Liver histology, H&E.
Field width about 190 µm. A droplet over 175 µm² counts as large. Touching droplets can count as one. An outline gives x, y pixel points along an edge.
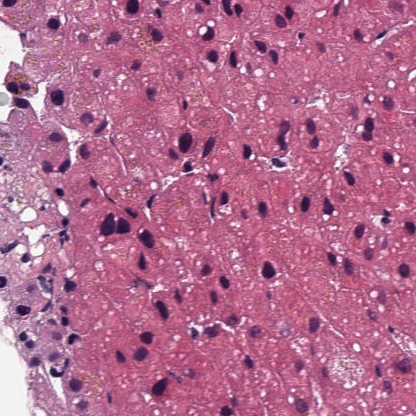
Fat droplets take up about 1% of the tissue in this field, only small droplets, about 45 in all.